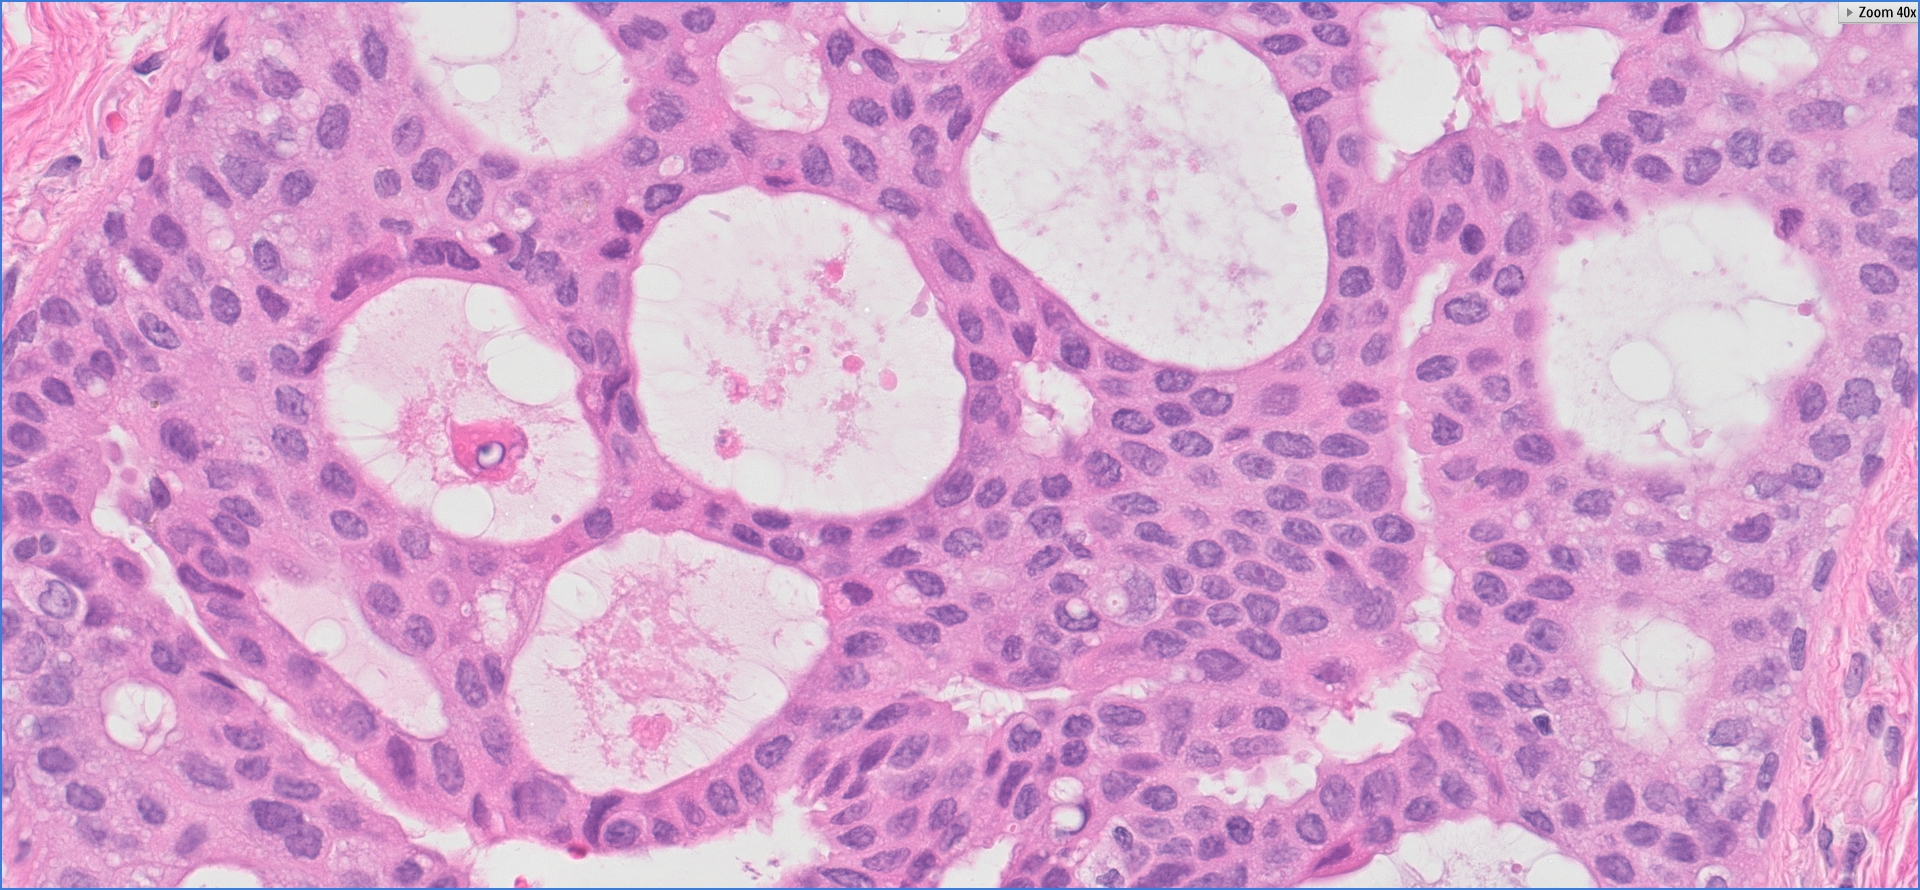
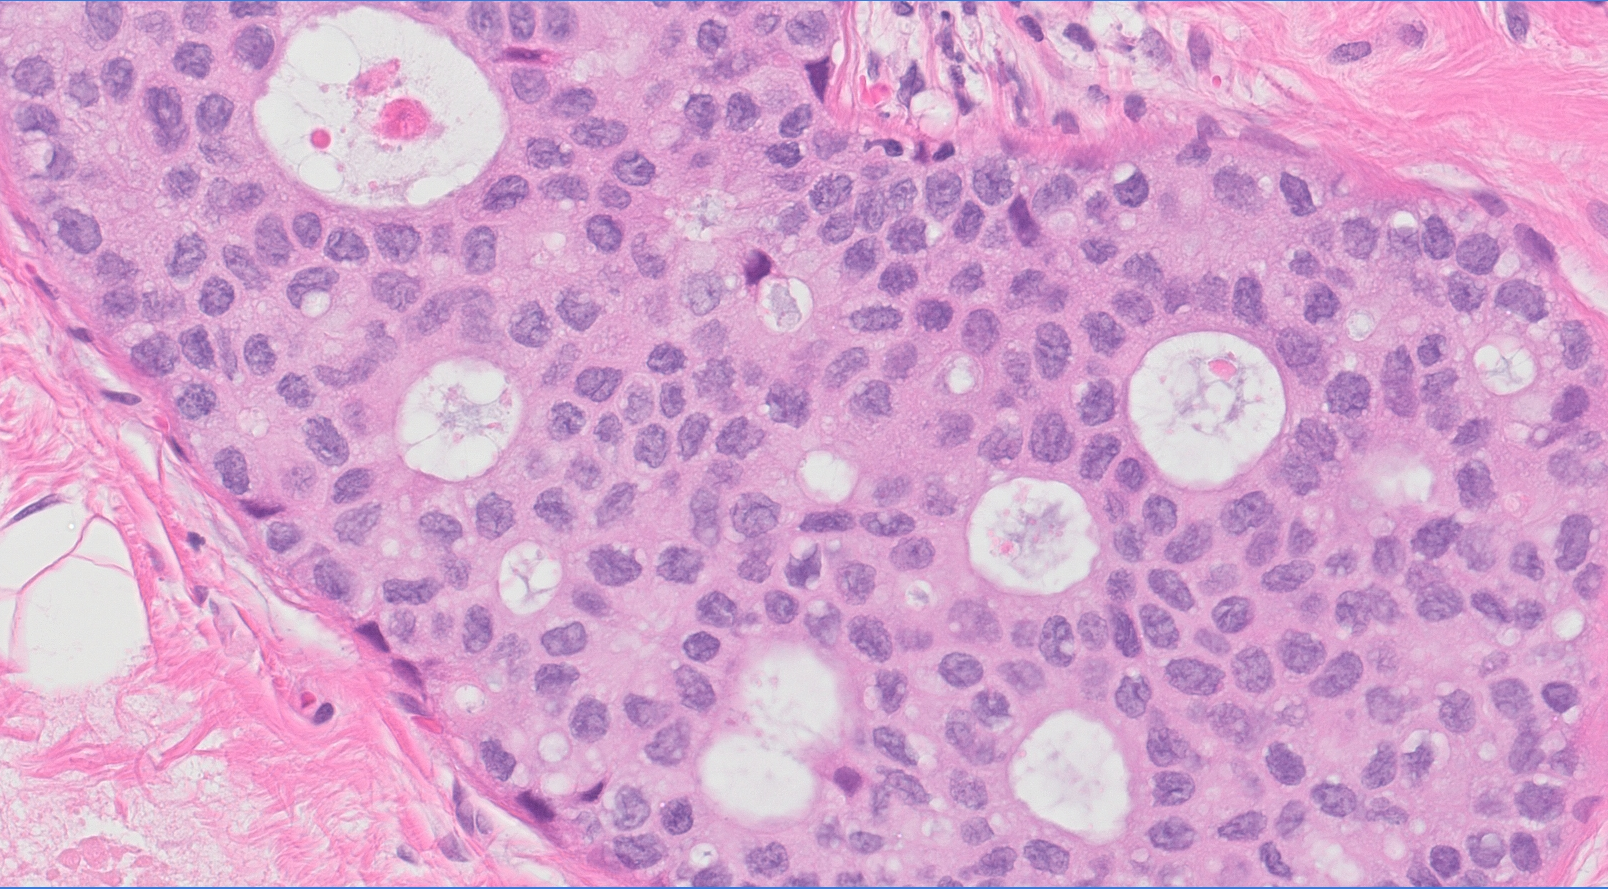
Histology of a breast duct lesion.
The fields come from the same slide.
Intraductal lesion: ductal carcinoma in situ, intermediate grade.